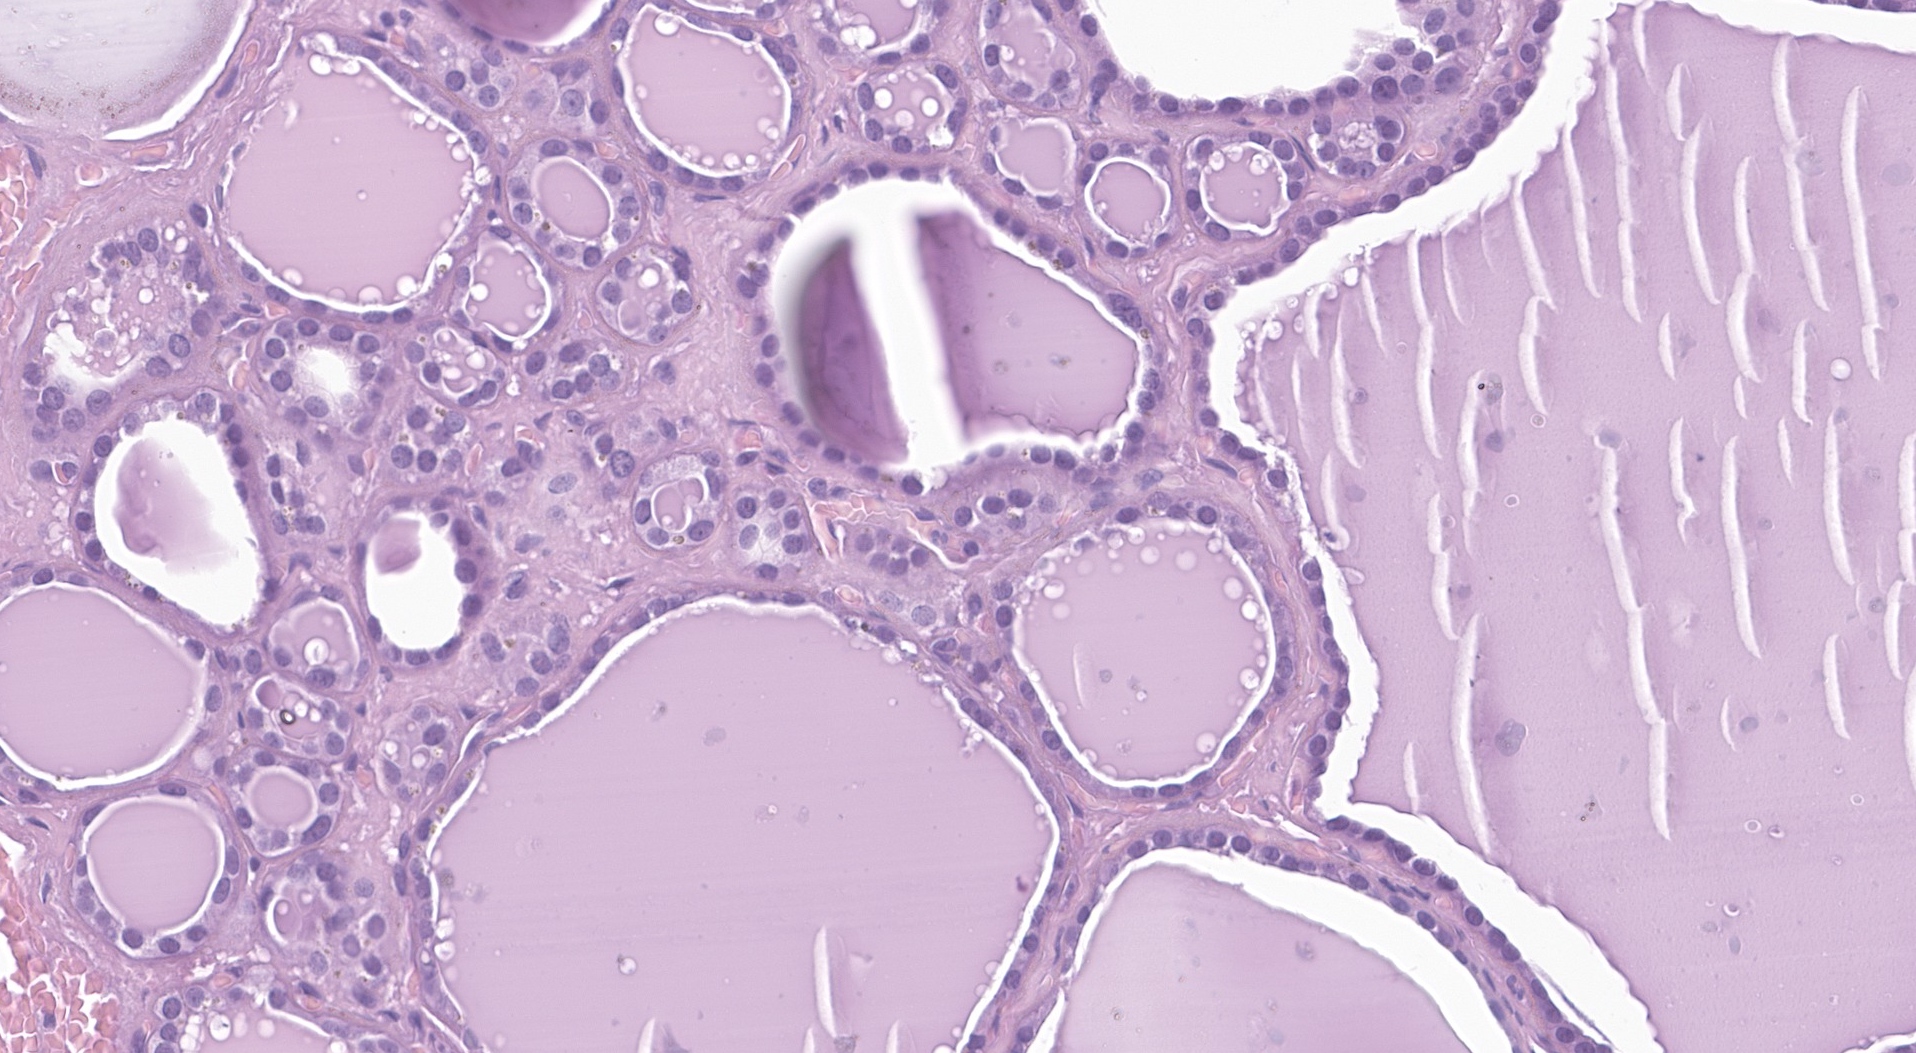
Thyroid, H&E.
Microscopy: thyroid tissue without features of papillary carcinoma.